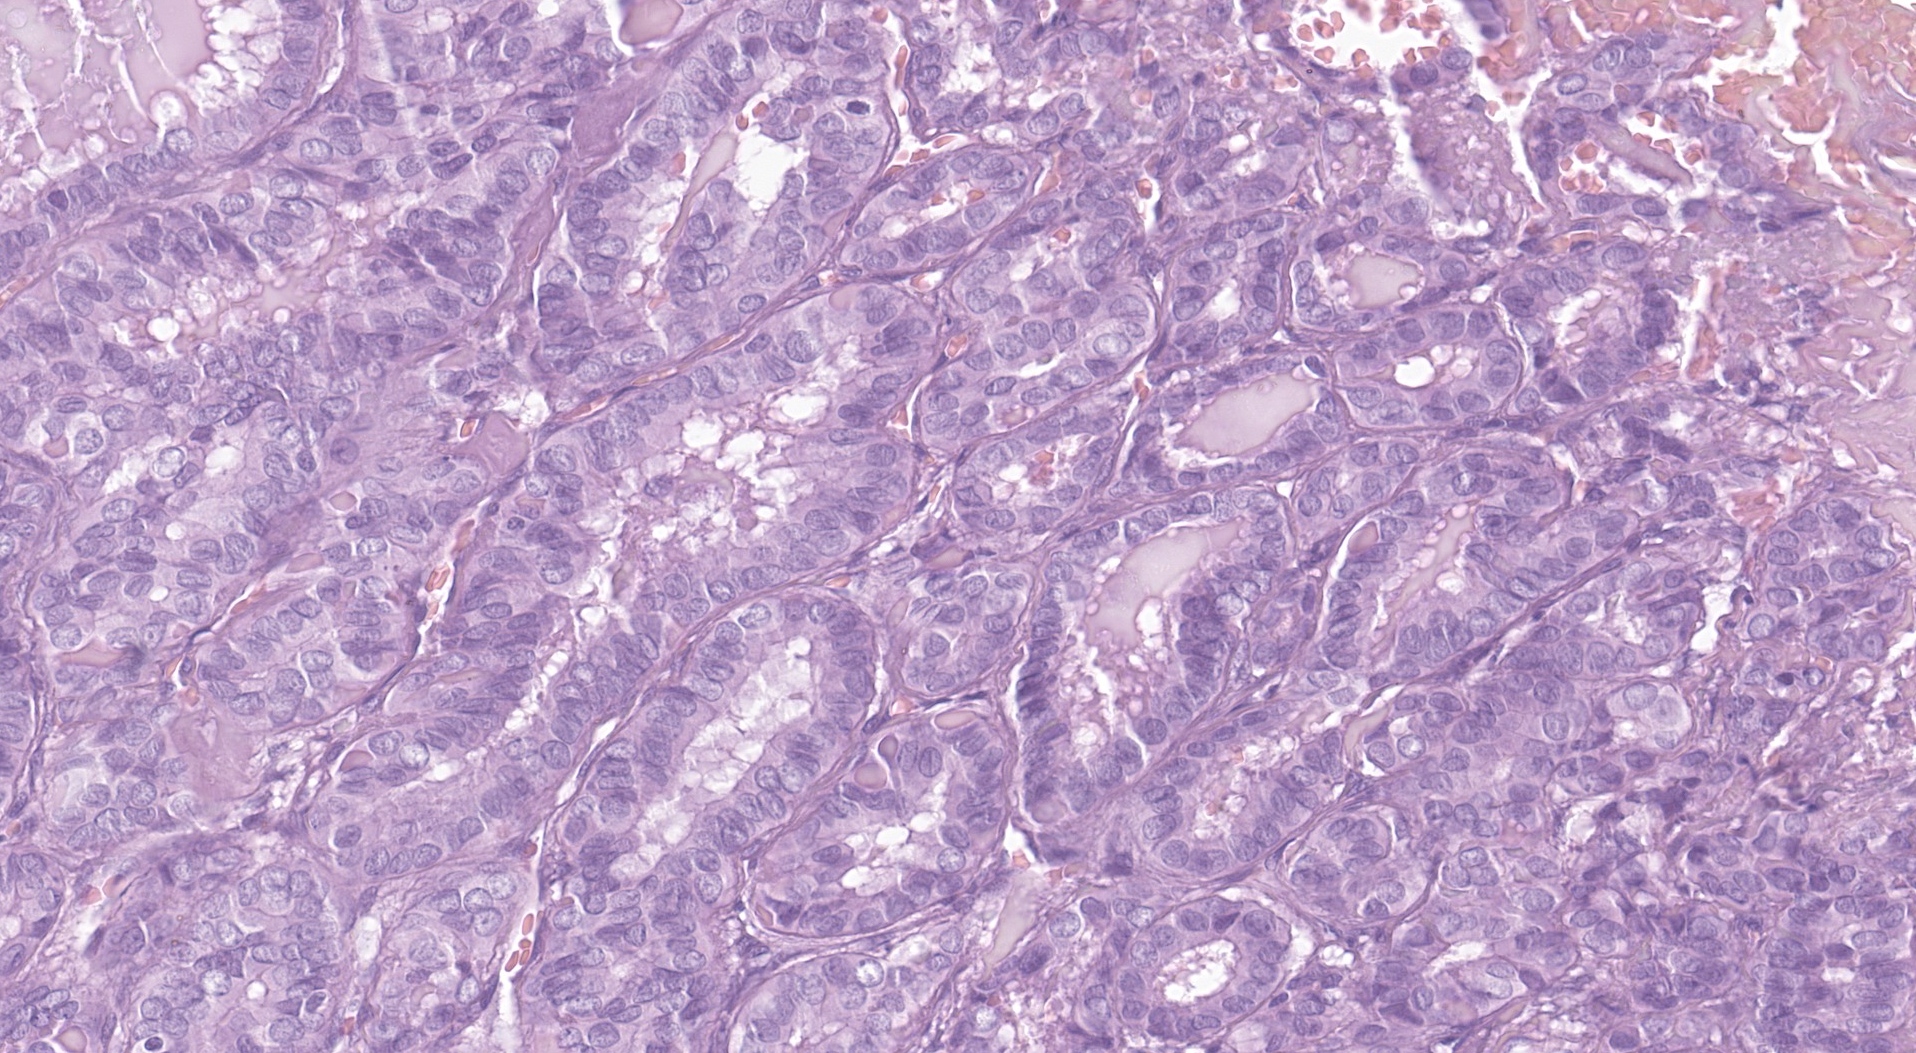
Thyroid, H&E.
The appearance is that of papillary thyroid carcinoma.